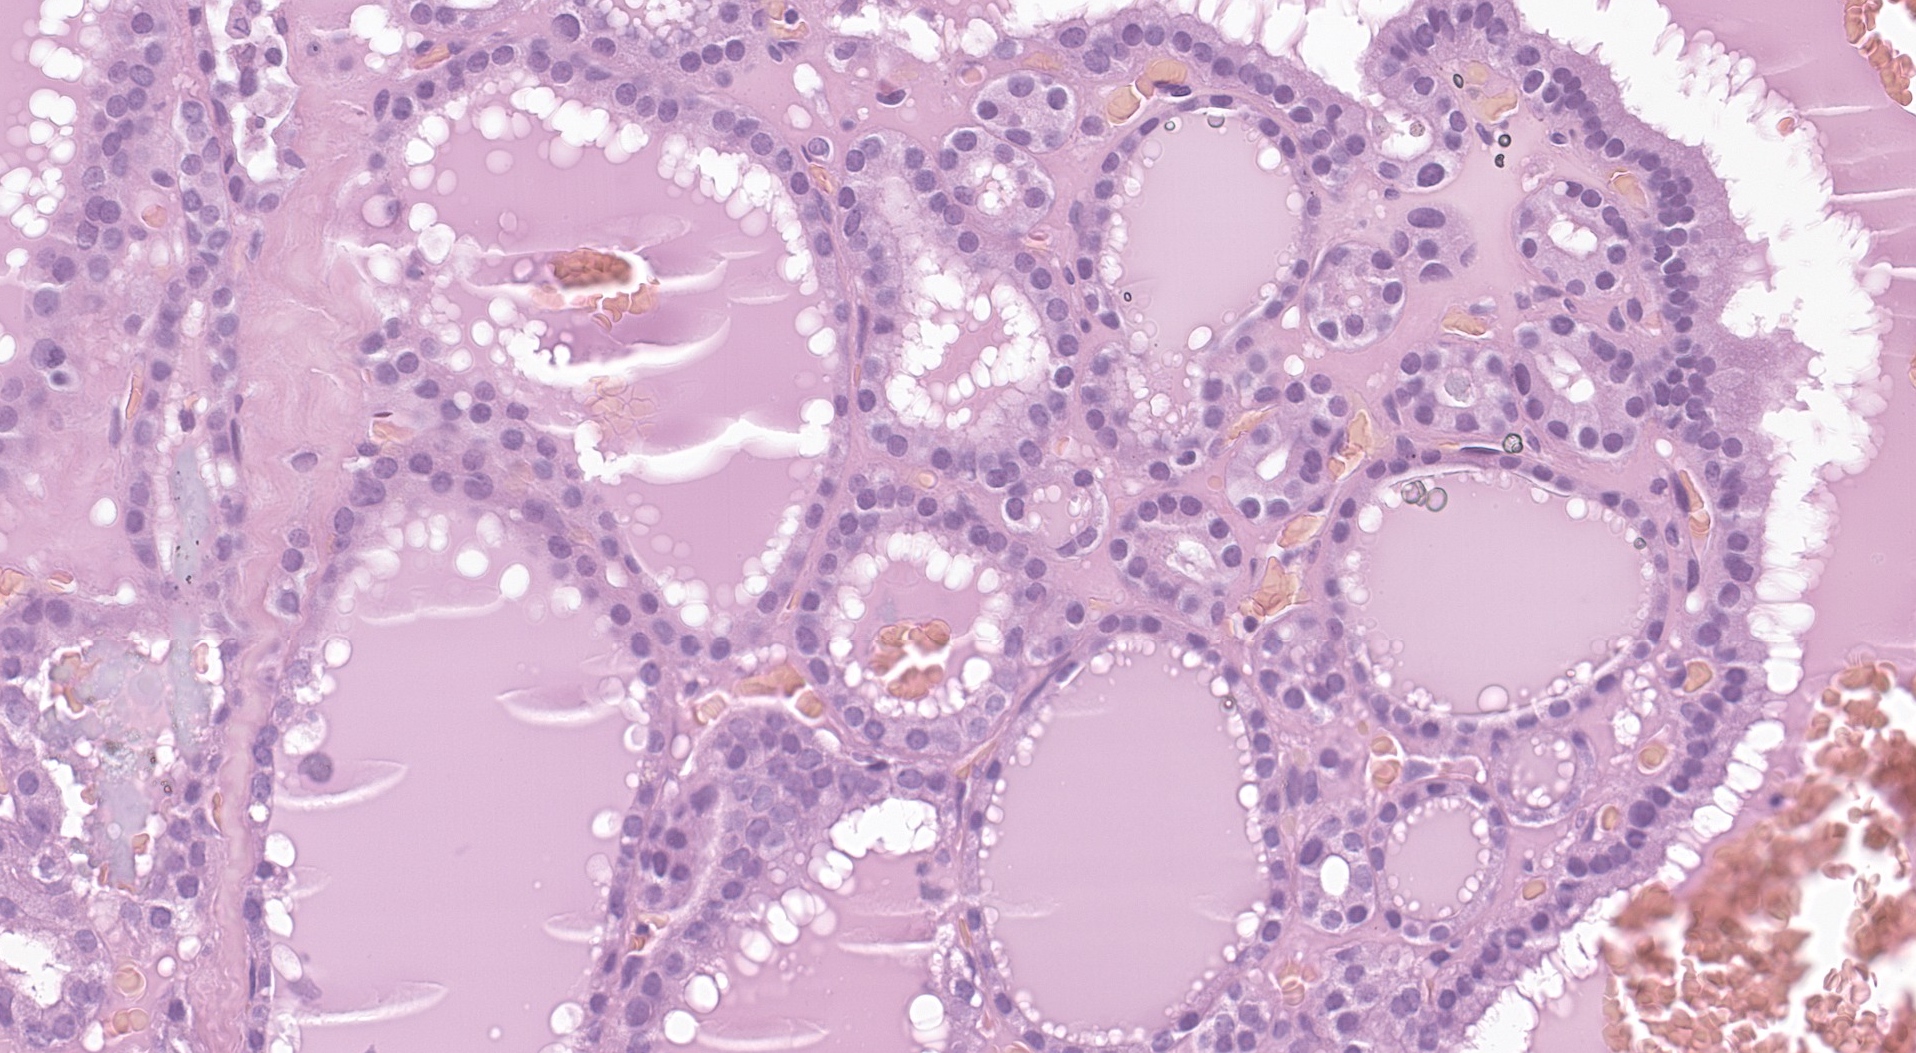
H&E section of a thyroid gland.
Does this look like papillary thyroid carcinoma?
No. This thyroid tissue does not look like papillary carcinoma.